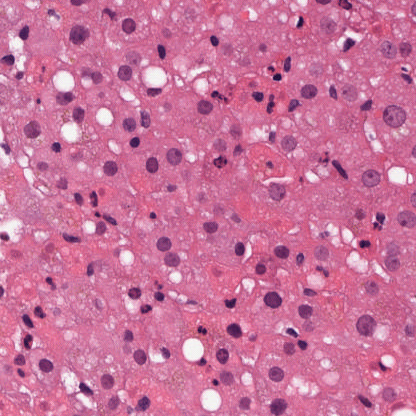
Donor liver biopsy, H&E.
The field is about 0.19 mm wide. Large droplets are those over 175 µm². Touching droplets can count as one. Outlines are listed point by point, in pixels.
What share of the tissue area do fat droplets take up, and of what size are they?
About 2.4%.
Only small droplets, about 25 in all.